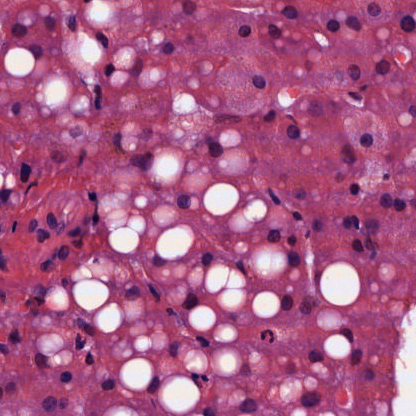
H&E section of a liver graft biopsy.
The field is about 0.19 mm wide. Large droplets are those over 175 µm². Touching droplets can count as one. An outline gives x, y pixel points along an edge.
Steatosis: about 16% of the tissue area
Pattern: mostly small droplets by area
Droplets: 8 large droplets (about 5% of the tissue) and about 85 small droplets
6 largest droplets:
(104, 281) (85, 280) (83, 282) (78, 283) (72, 289) (72, 296) (71, 297) (63, 288) (61, 287) (54, 287) (48, 295) (48, 302) (55, 311) (59, 311) (61, 308) (72, 306) (73, 305) (73, 301) (72, 300) (73, 297) (75, 301) (83, 308) (90, 308) (98, 306) (102, 302) (103, 298)
(157, 148) (151, 155) (149, 160) (149, 167) (152, 174) (155, 177) (161, 179) (172, 179) (178, 177) (181, 172) (180, 155) (175, 150) (169, 147)
(173, 377) (162, 385) (158, 394) (159, 402) (165, 410) (171, 414) (179, 414) (197, 404) (199, 391) (190, 379) (178, 379) (176, 377)
(231, 185) (227, 183) (217, 182) (202, 197) (203, 207) (209, 217) (222, 216) (238, 207) (237, 194) (235, 189)
(210, 266) (205, 271) (205, 279) (210, 288) (219, 287) (224, 282) (226, 283) (228, 287) (226, 289) (223, 309) (226, 311) (242, 310) (245, 304) (245, 297) (238, 288) (239, 286) (238, 274) (234, 272) (226, 272) (216, 266)
(350, 264) (334, 265) (321, 271) (318, 275) (318, 290) (320, 296) (326, 303) (331, 305) (341, 305) (358, 298) (361, 292) (361, 278) (354, 267)